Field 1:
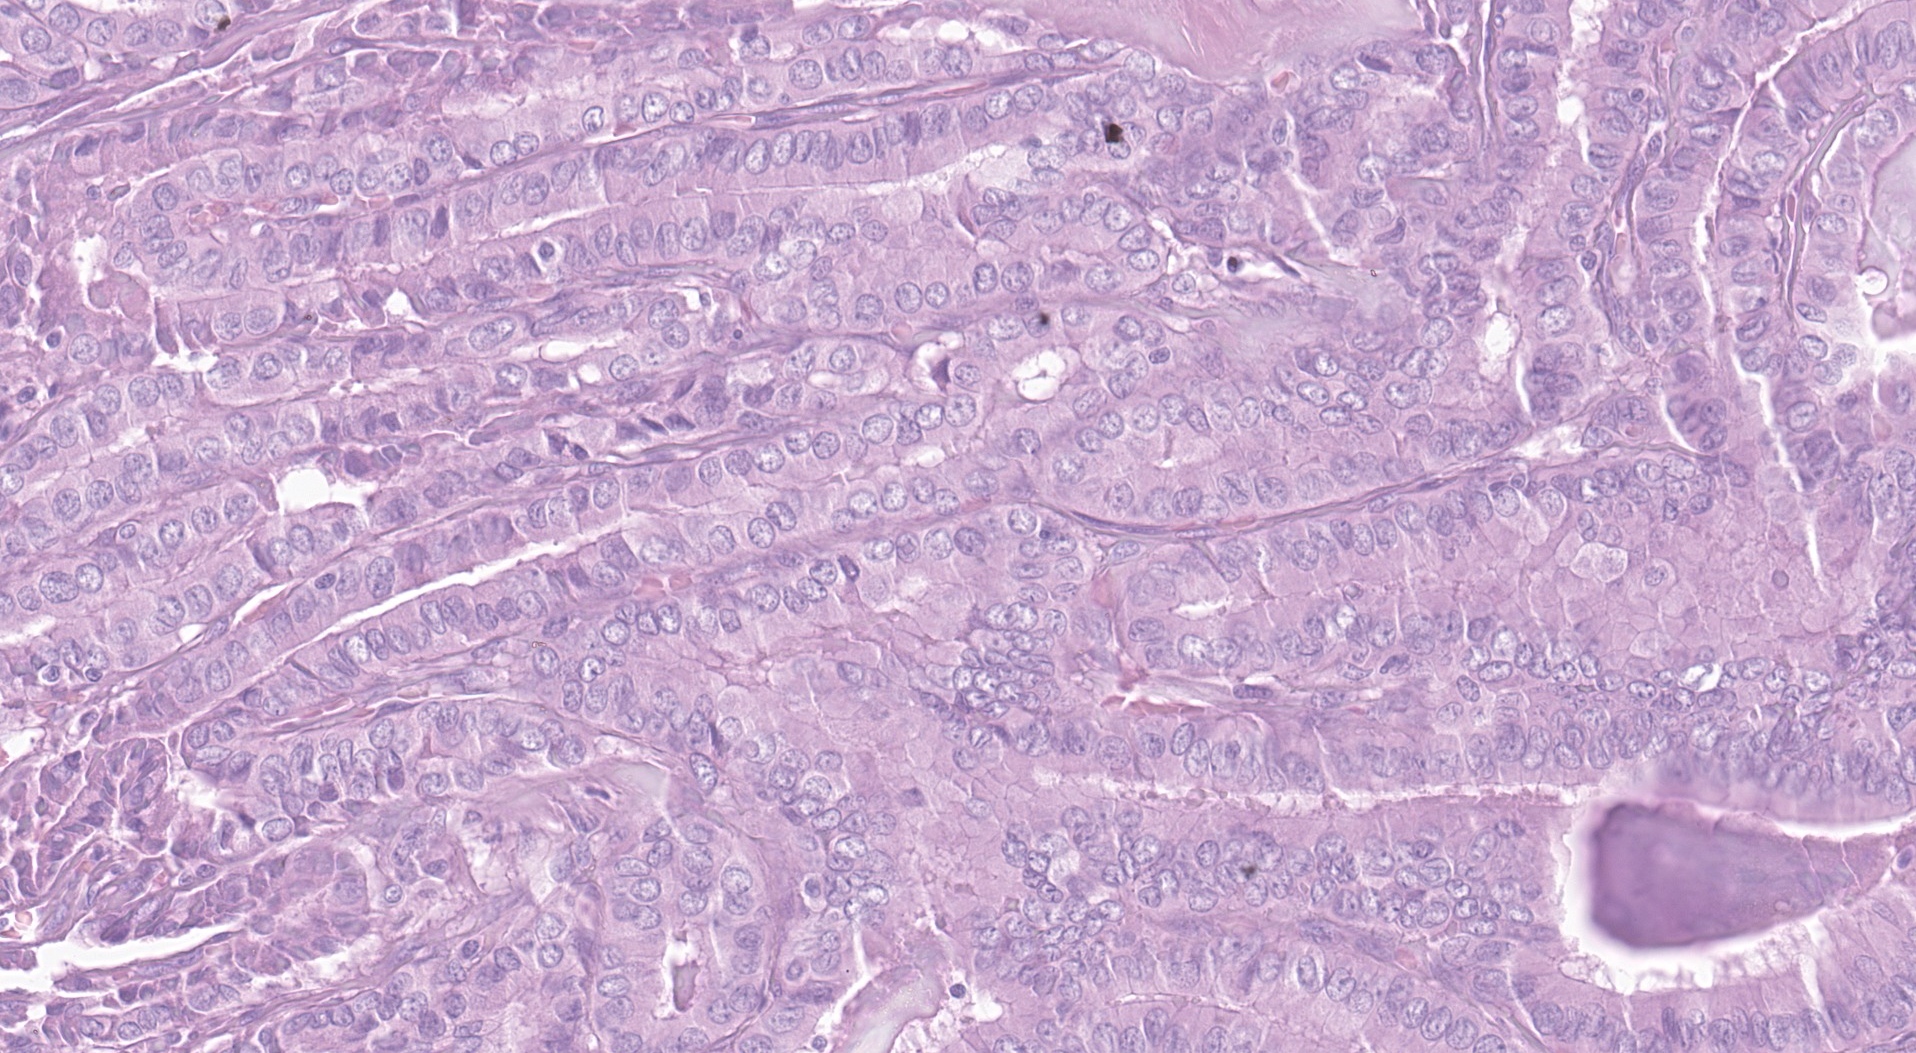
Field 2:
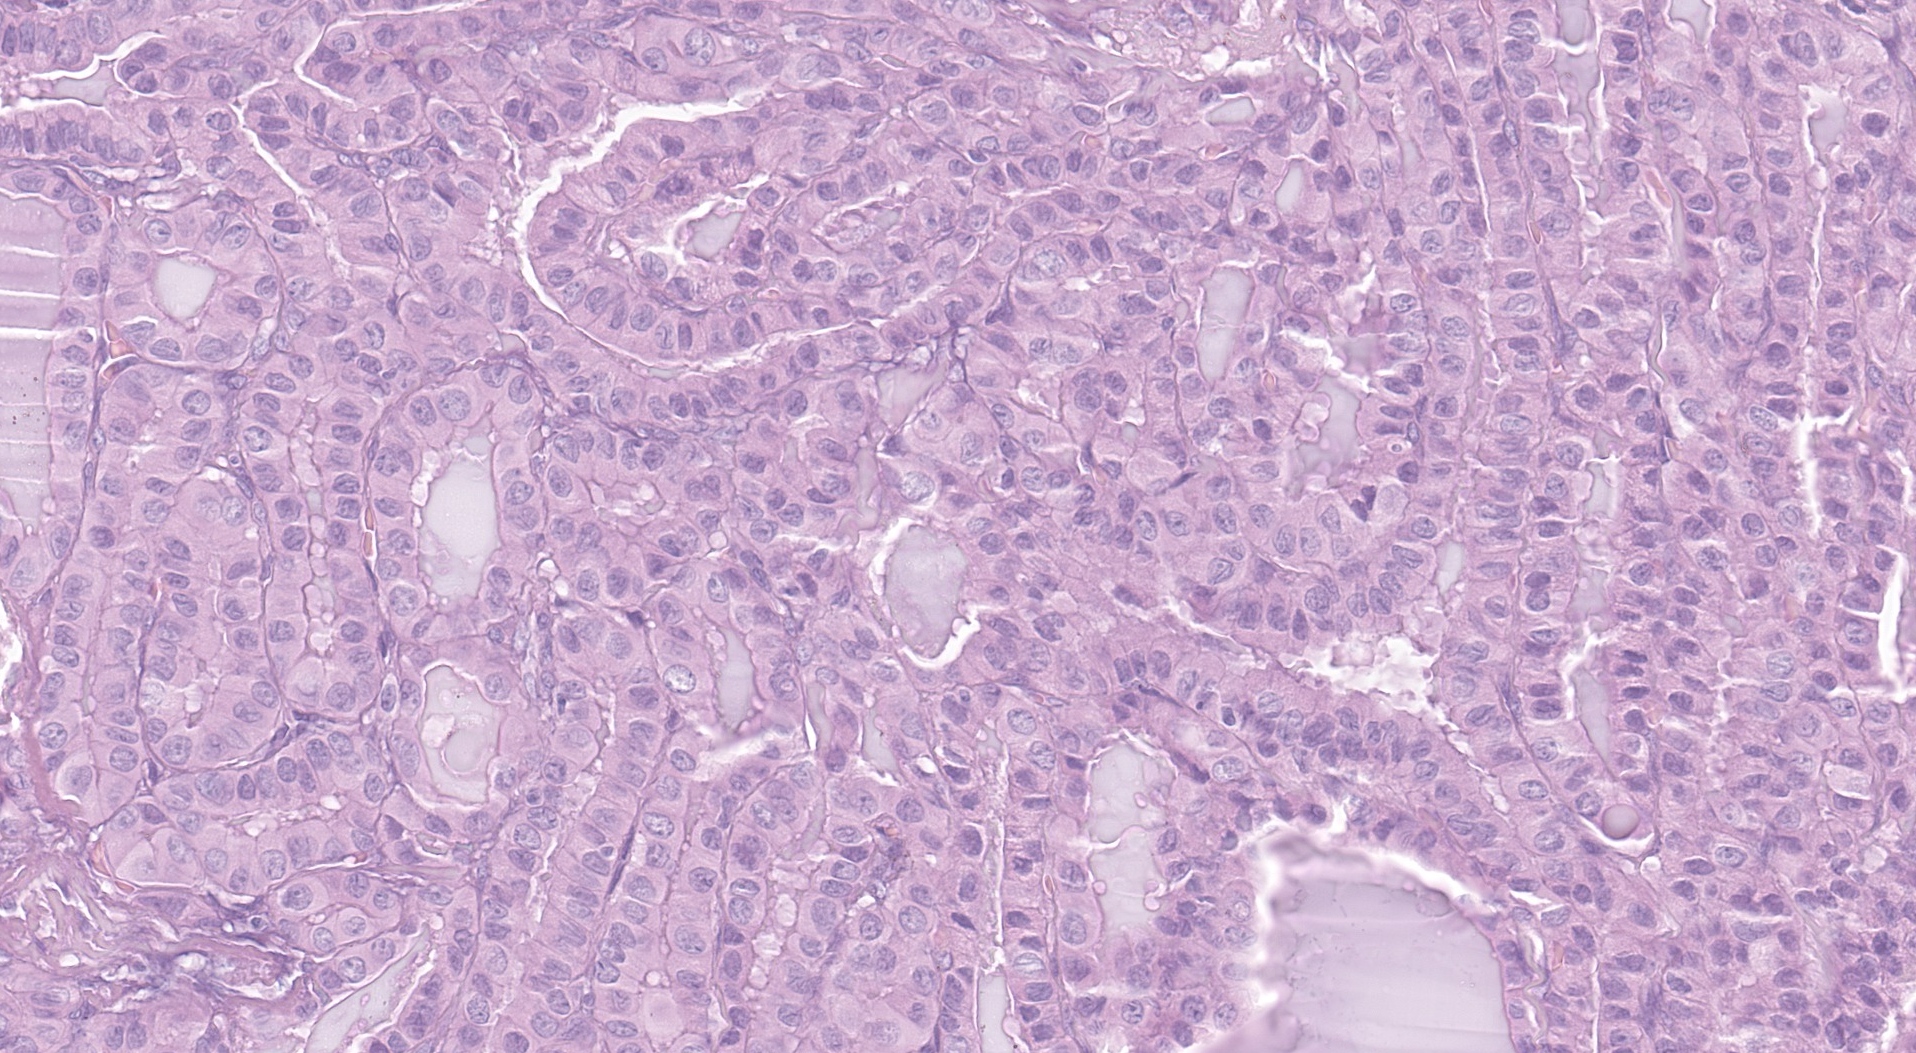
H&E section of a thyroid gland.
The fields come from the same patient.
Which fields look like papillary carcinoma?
Fields 1 and 2.